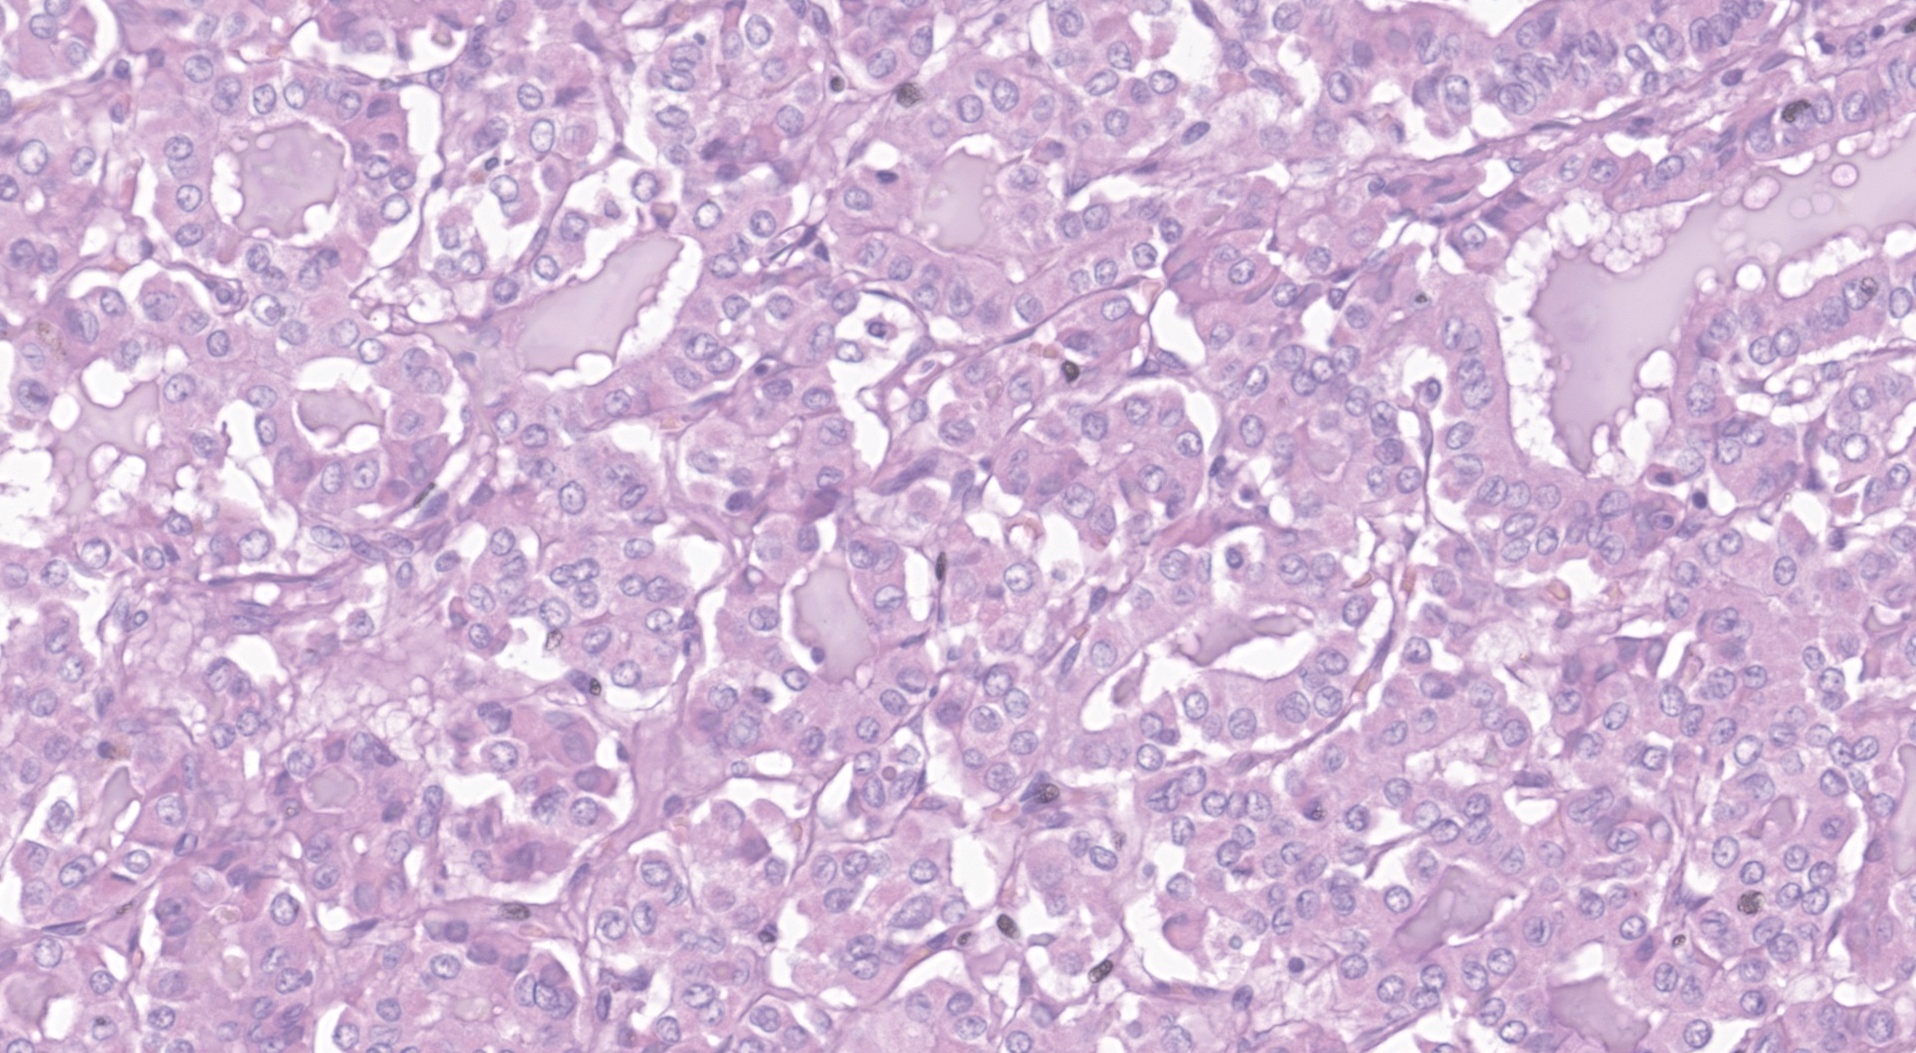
Thyroid, H&E.
The appearance is that of papillary thyroid carcinoma.